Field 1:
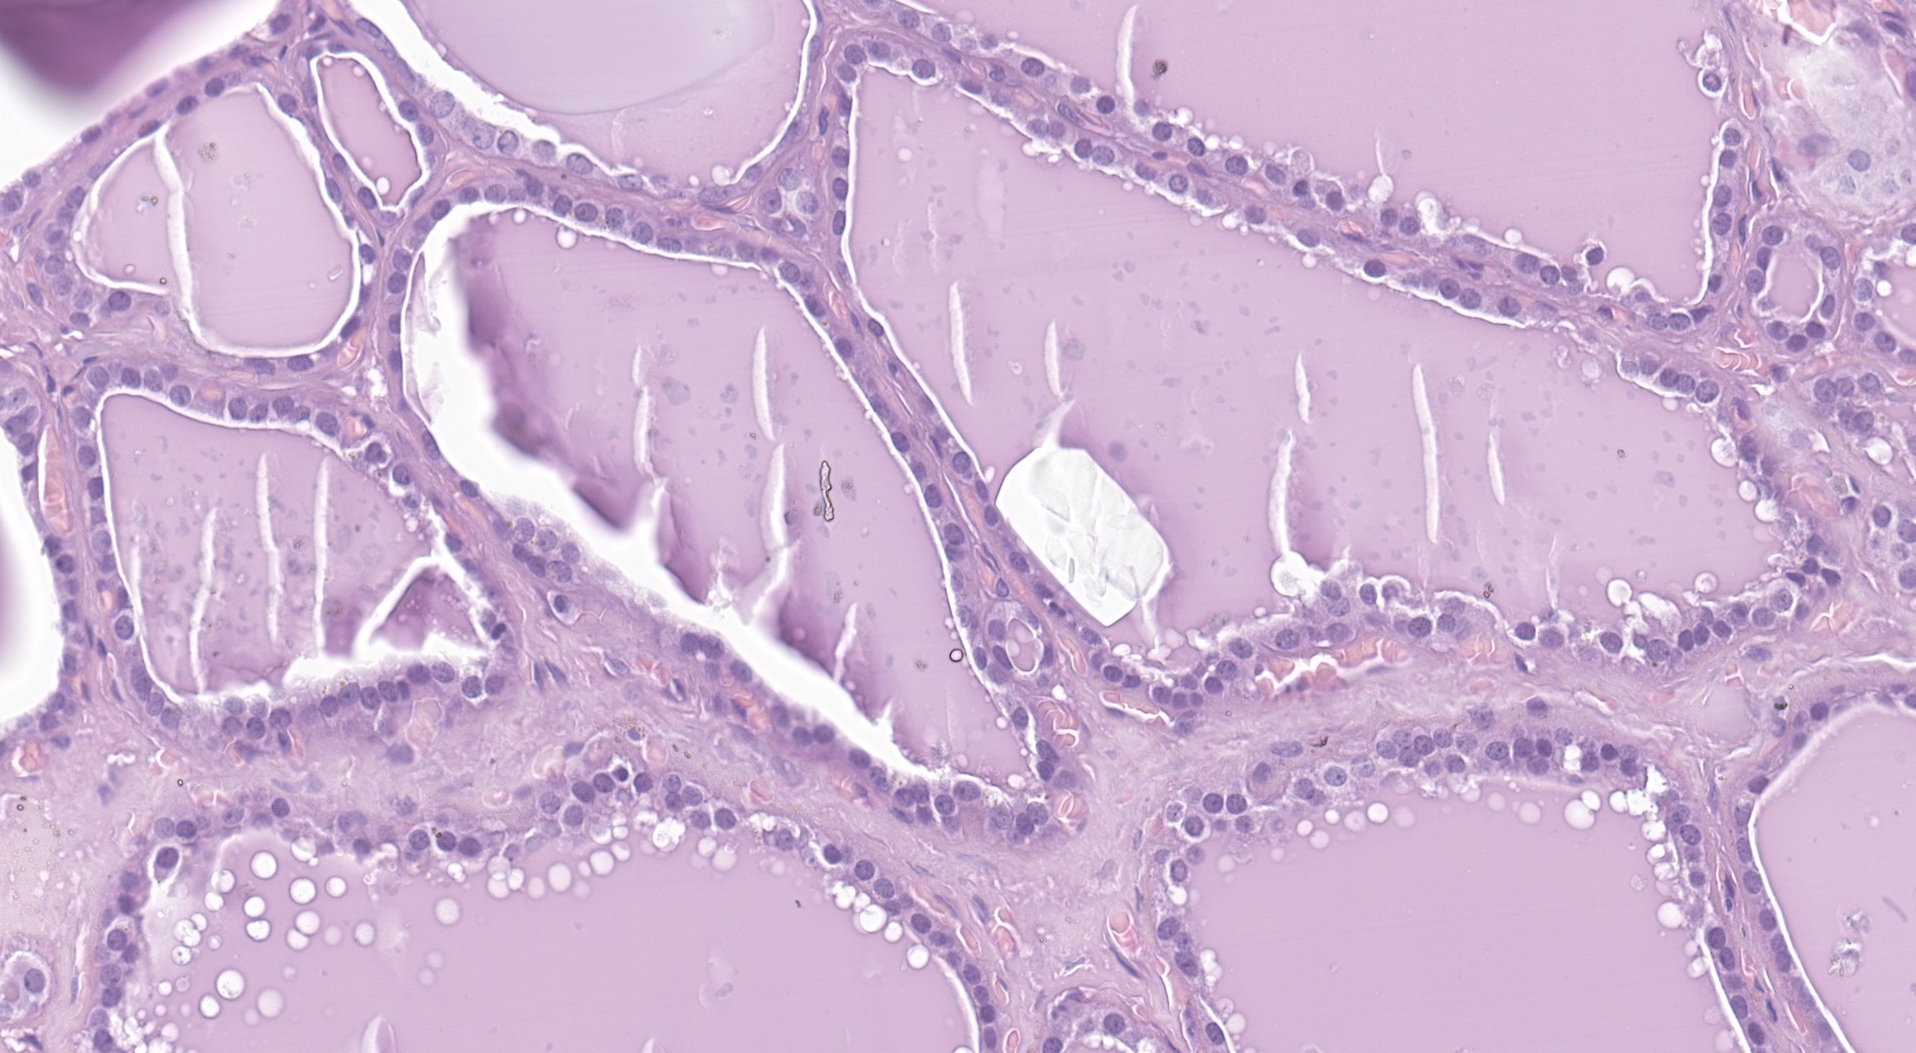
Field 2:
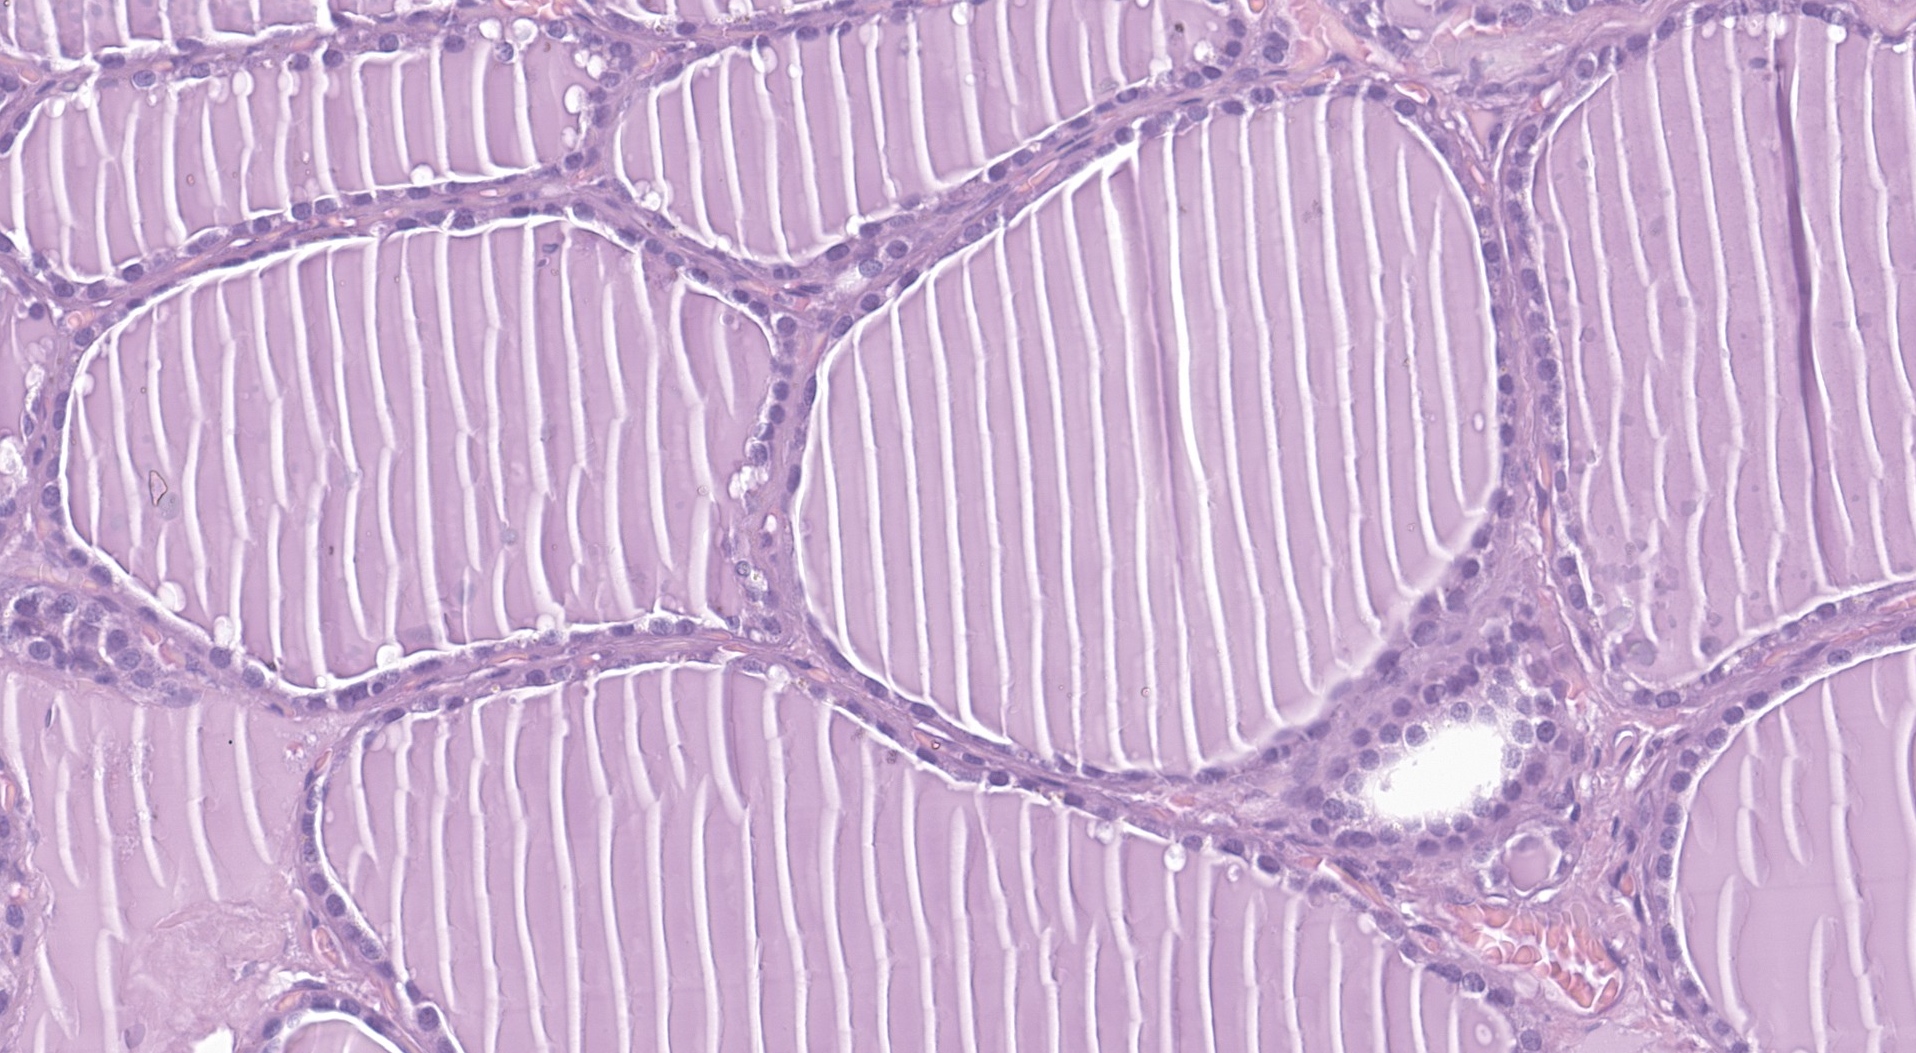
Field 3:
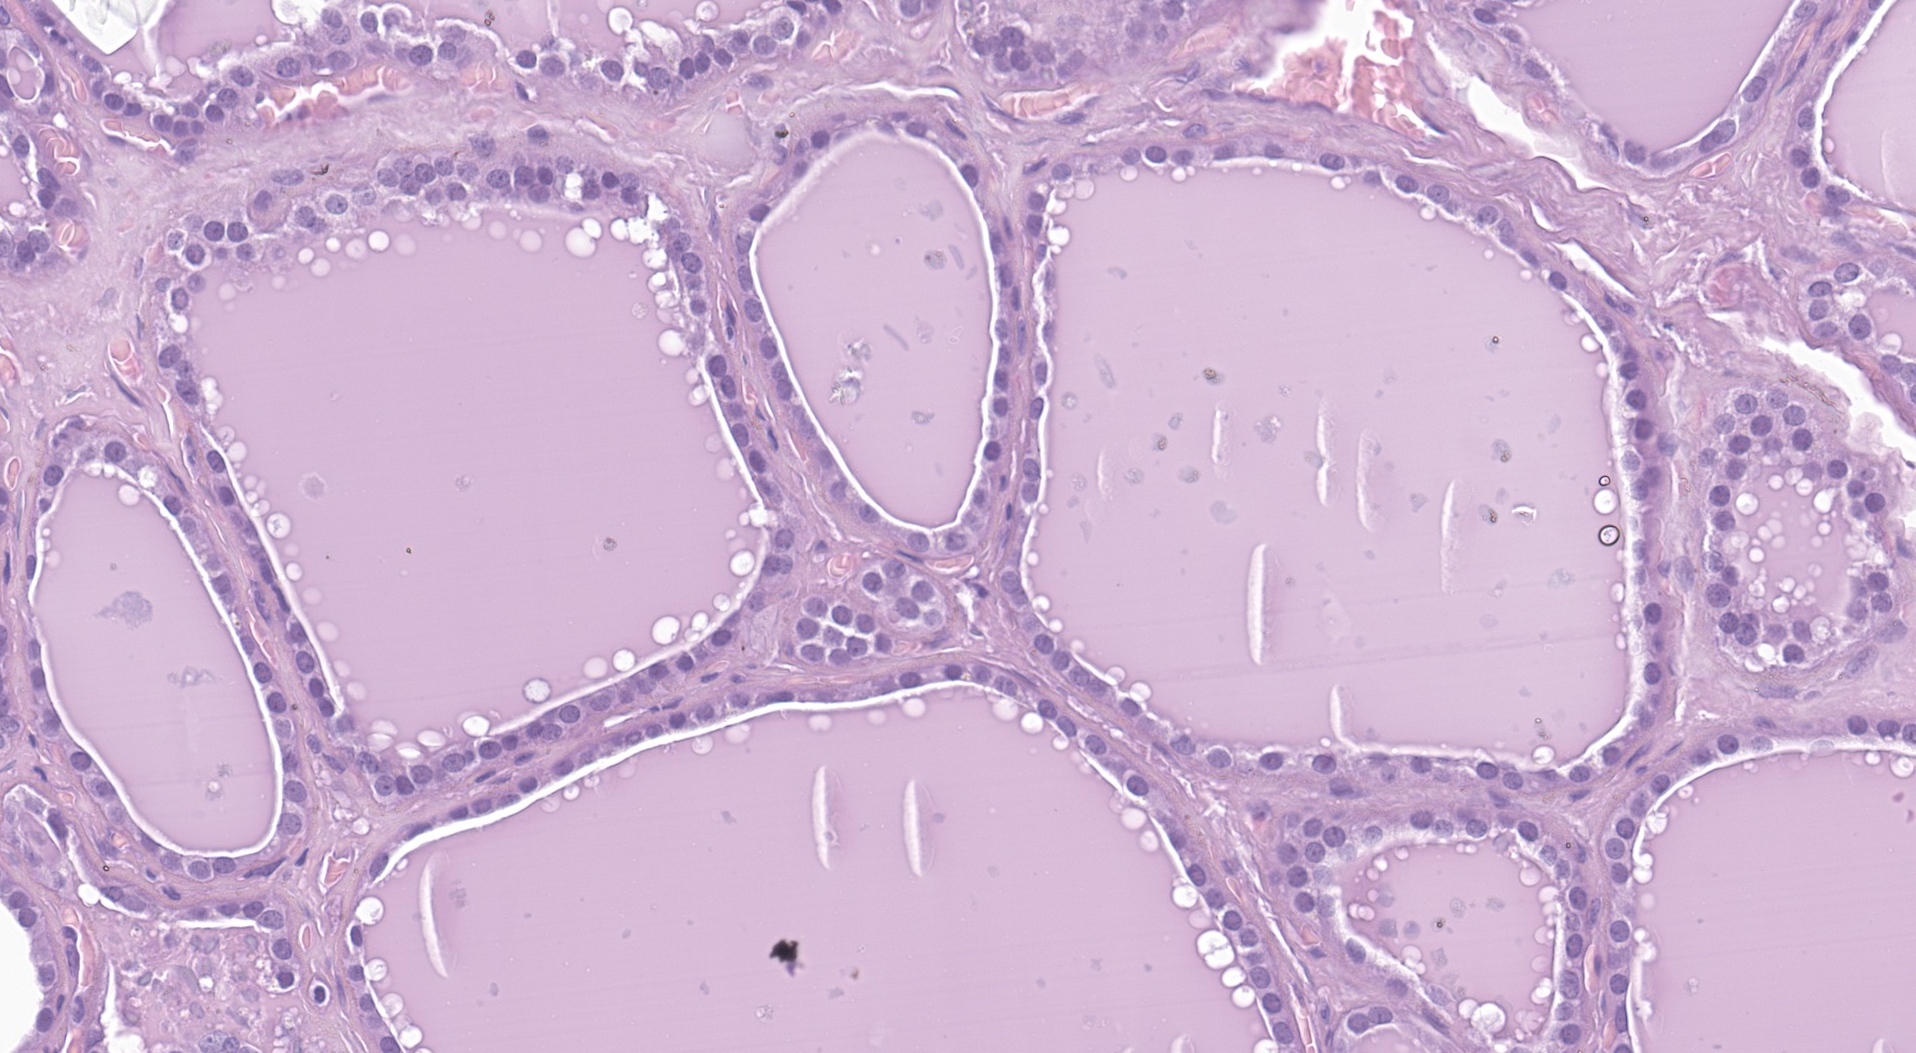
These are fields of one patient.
Thyroid, H&E.
Features of papillary thyroid carcinoma are not seen.